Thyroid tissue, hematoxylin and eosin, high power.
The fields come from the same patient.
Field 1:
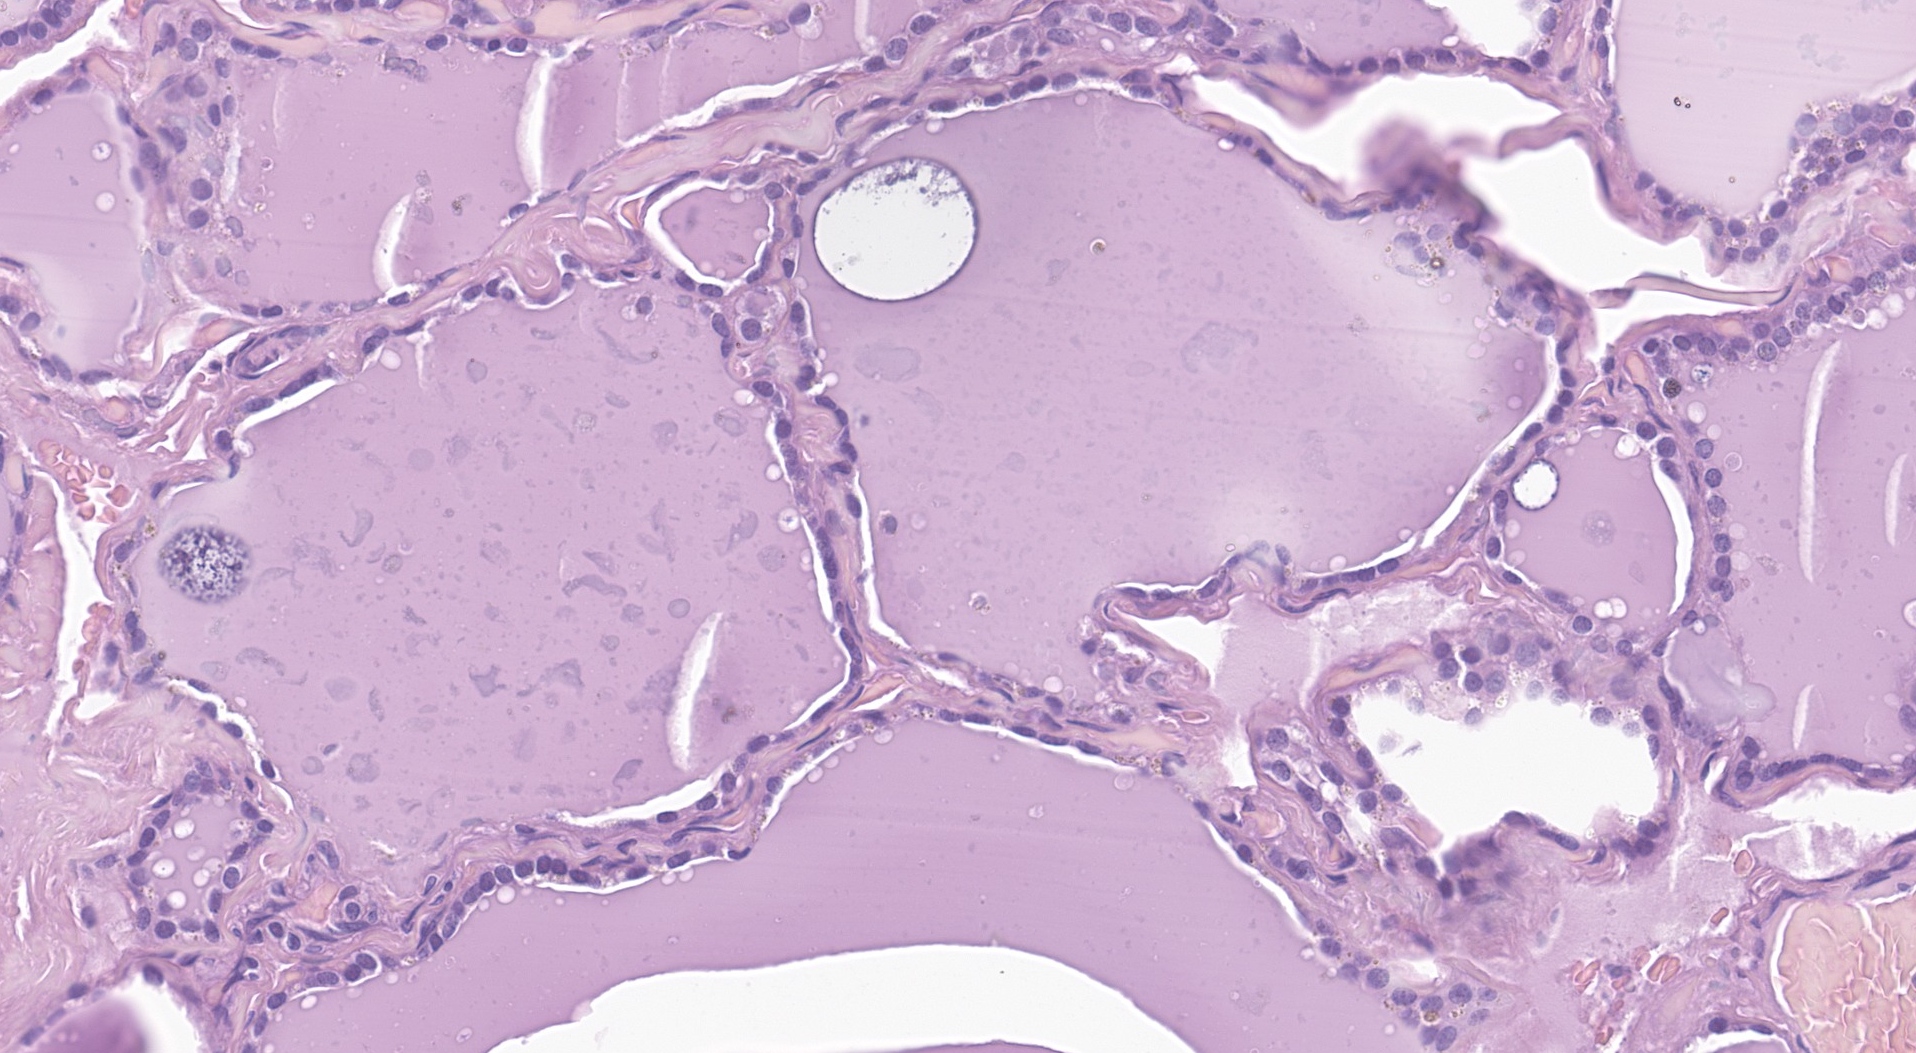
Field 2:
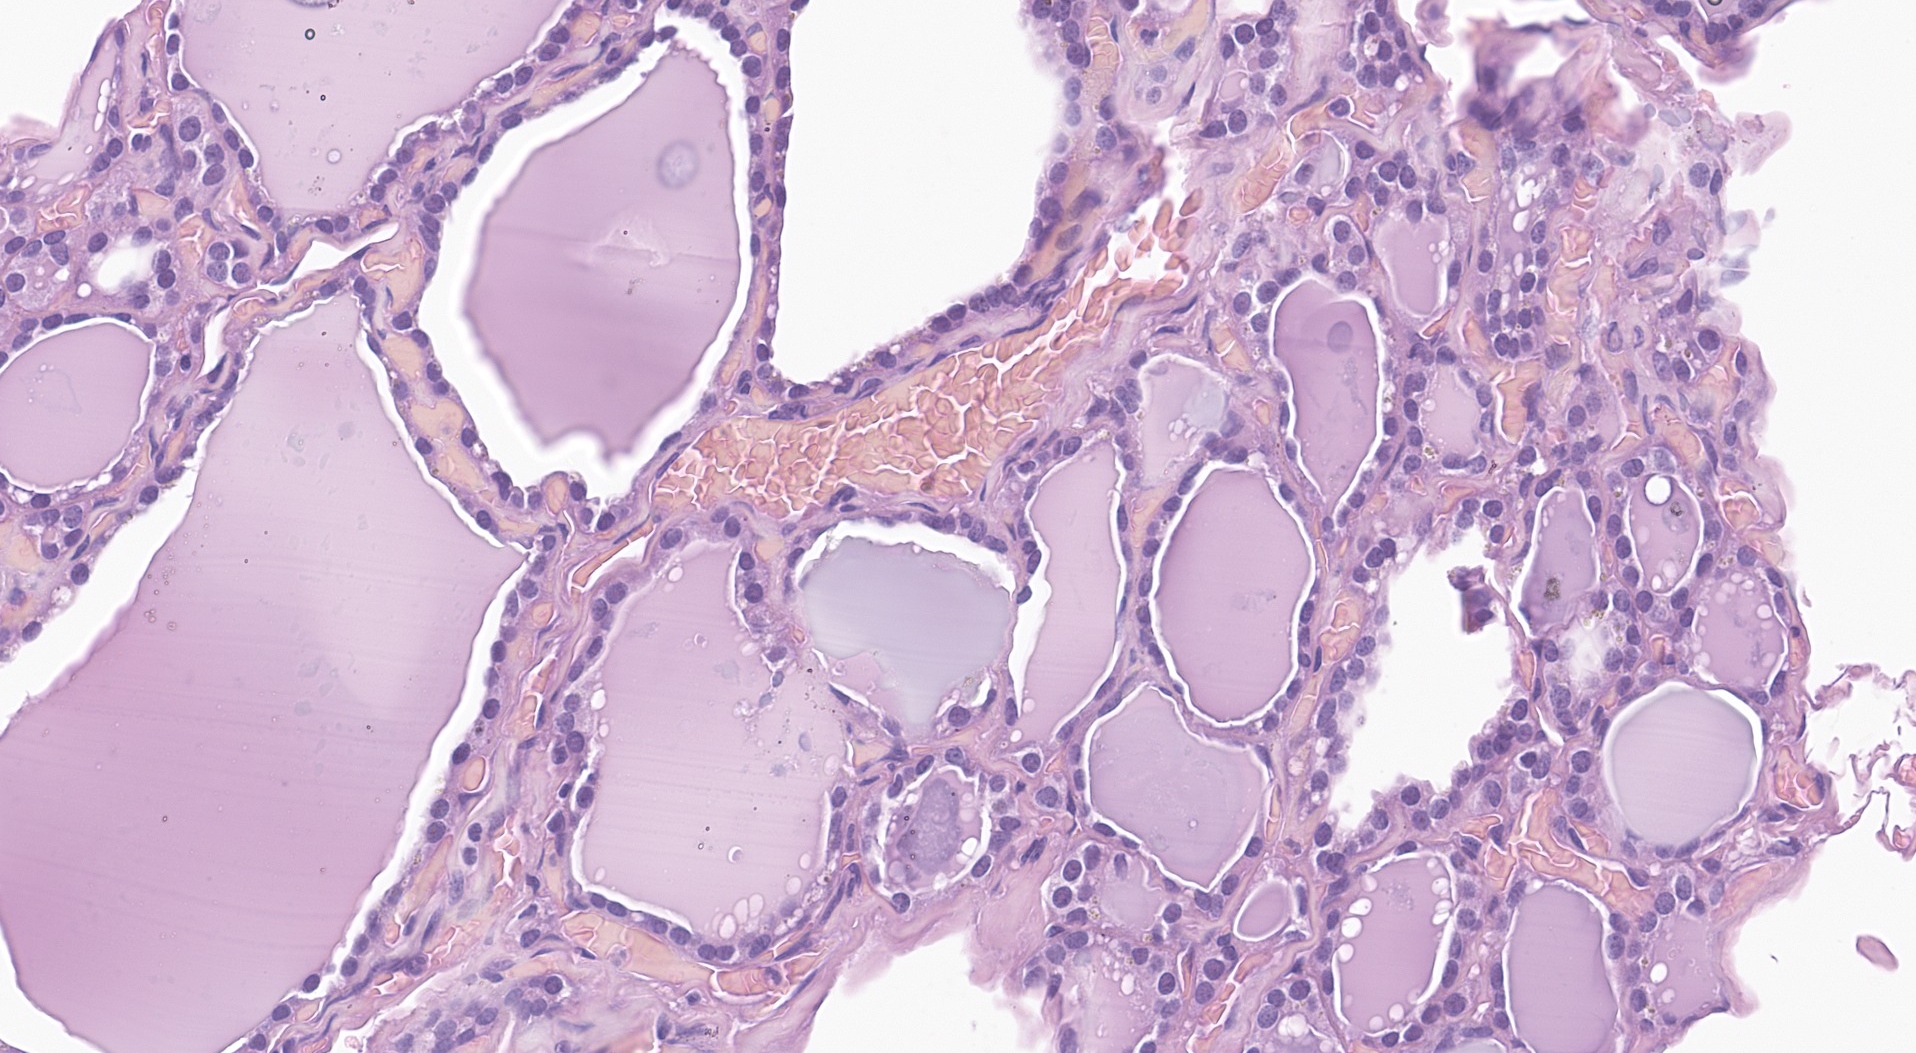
Findings: no sign of papillary carcinoma.